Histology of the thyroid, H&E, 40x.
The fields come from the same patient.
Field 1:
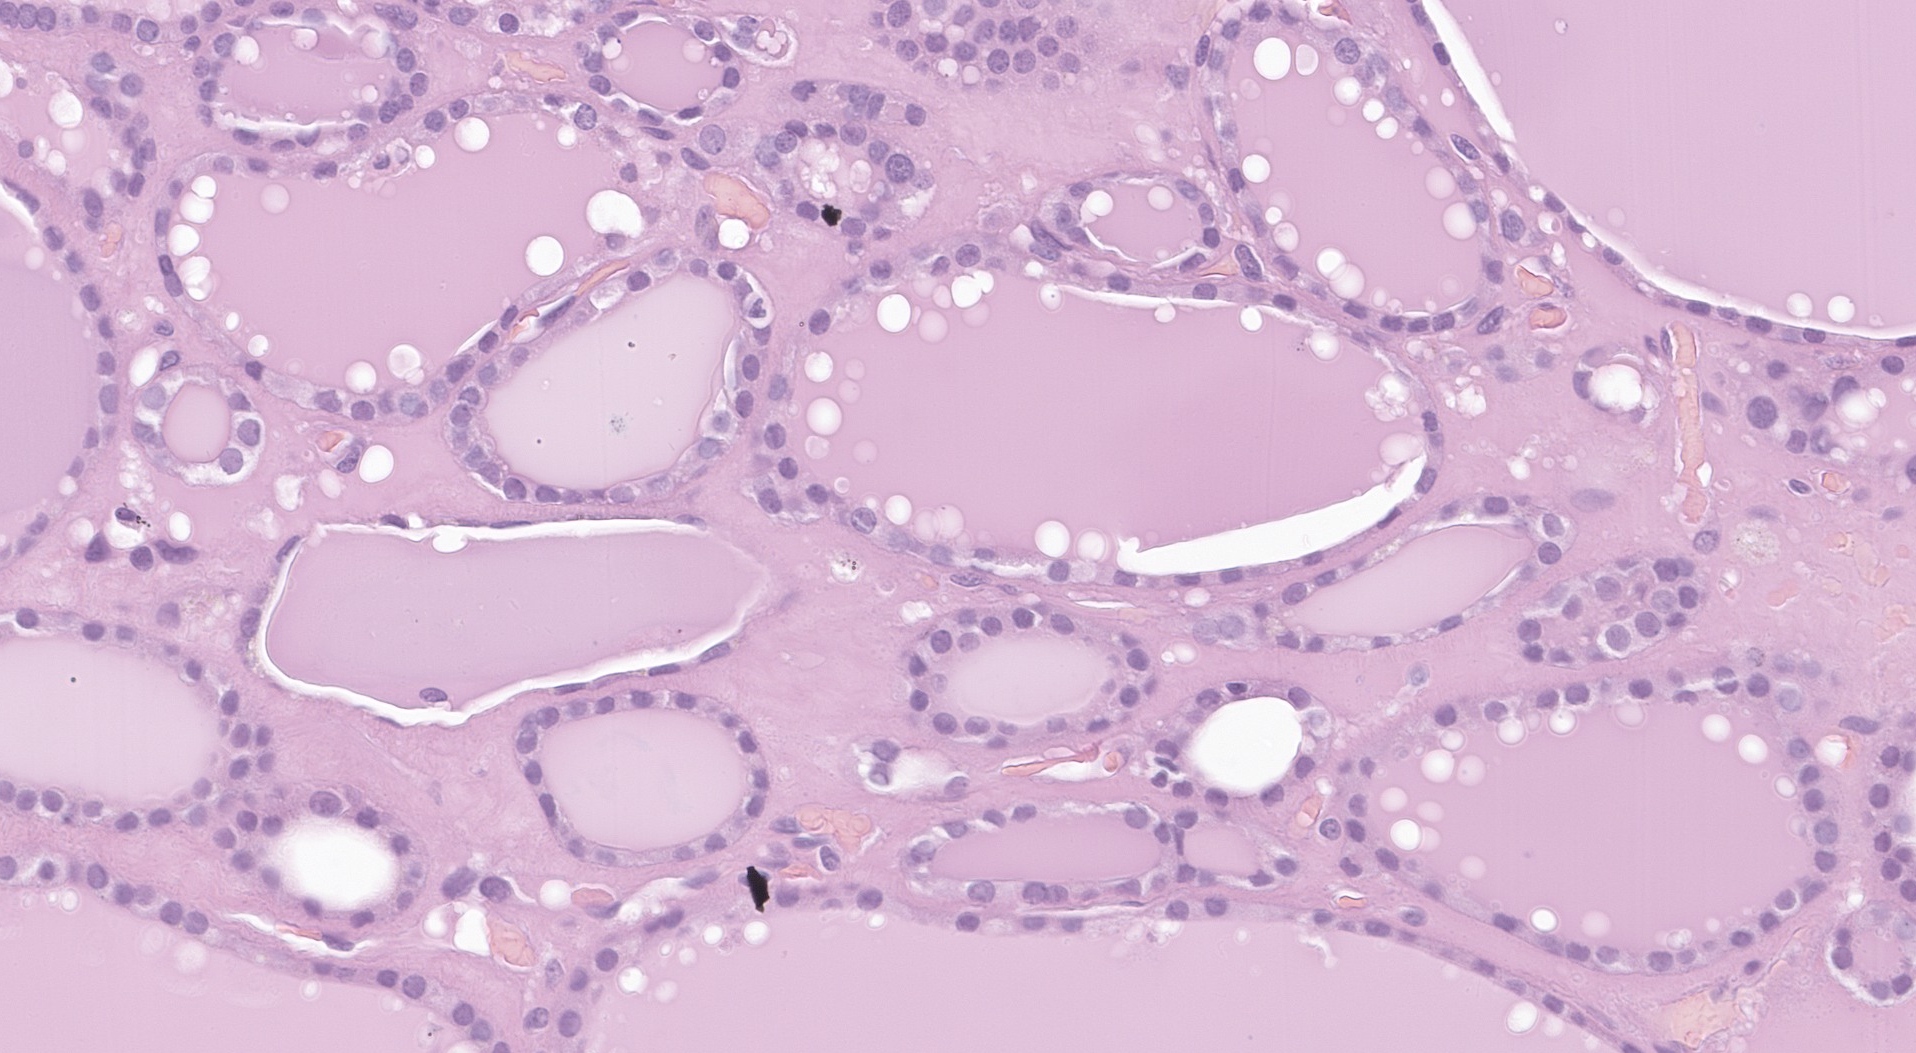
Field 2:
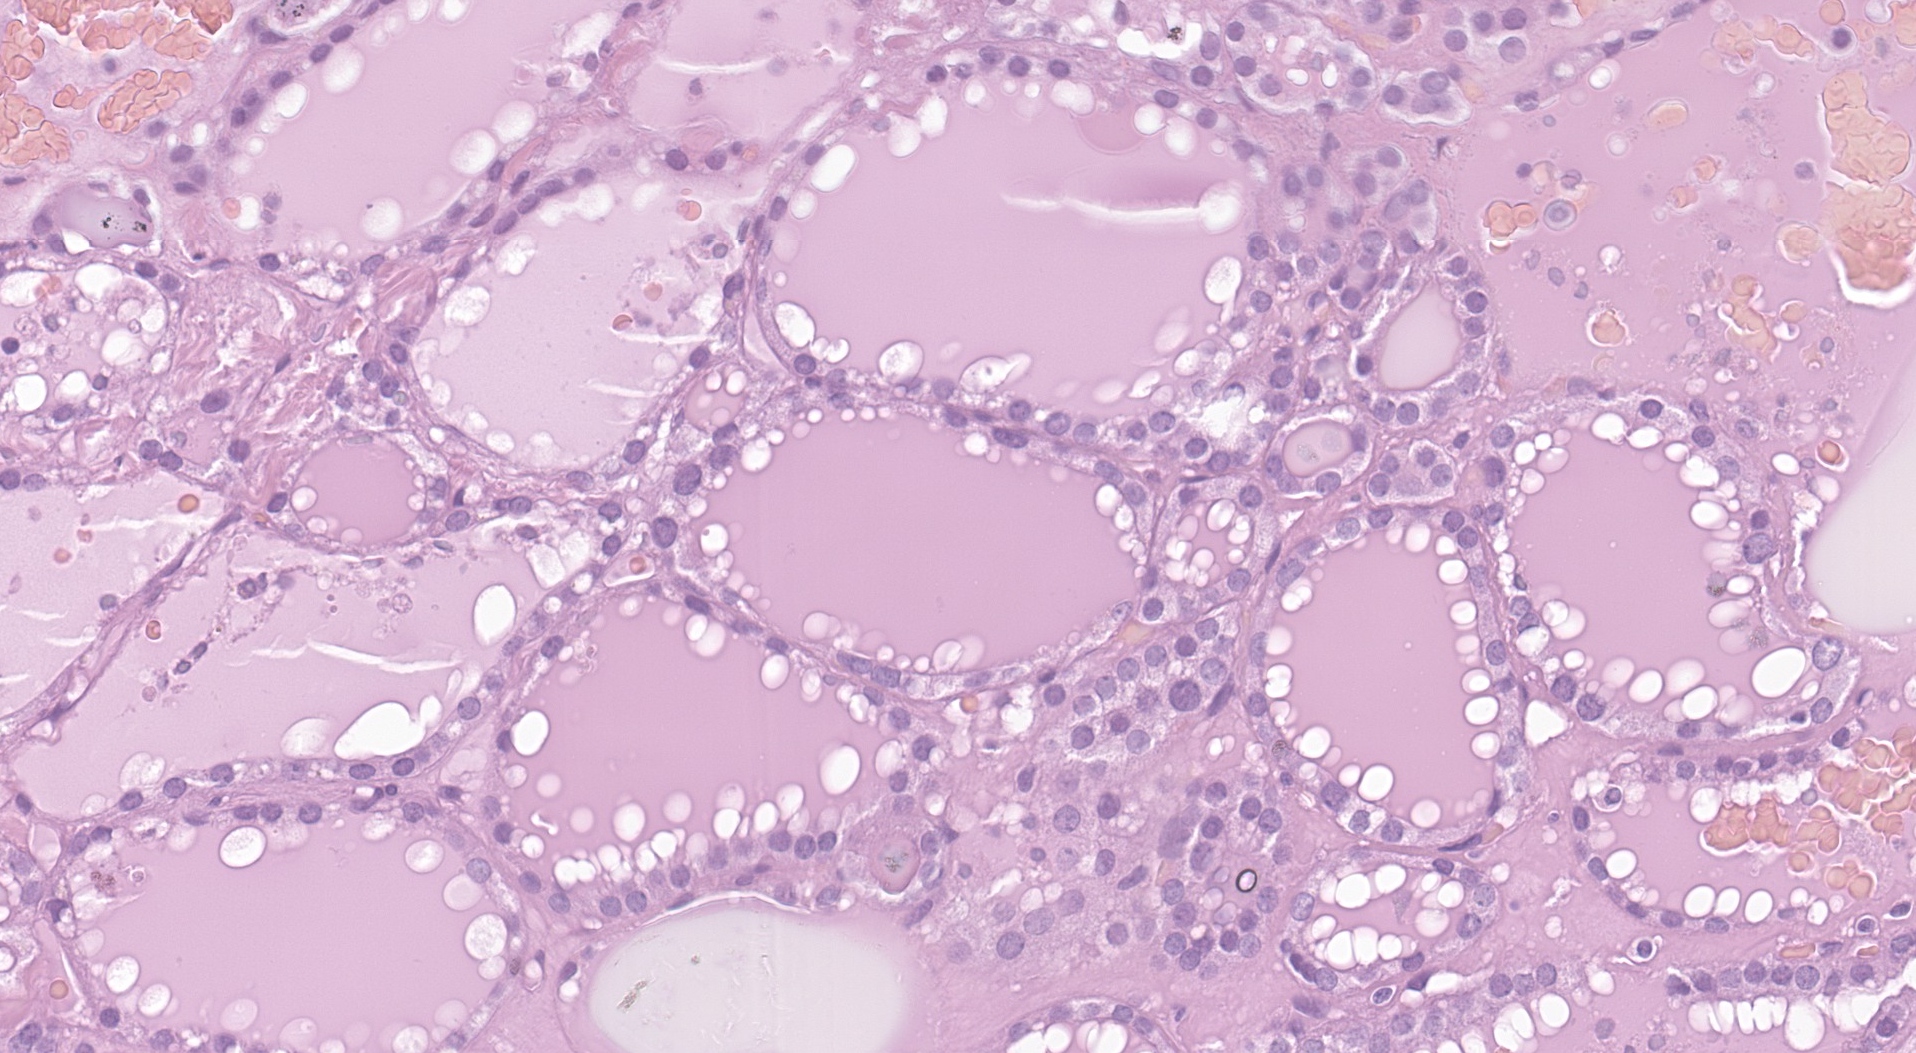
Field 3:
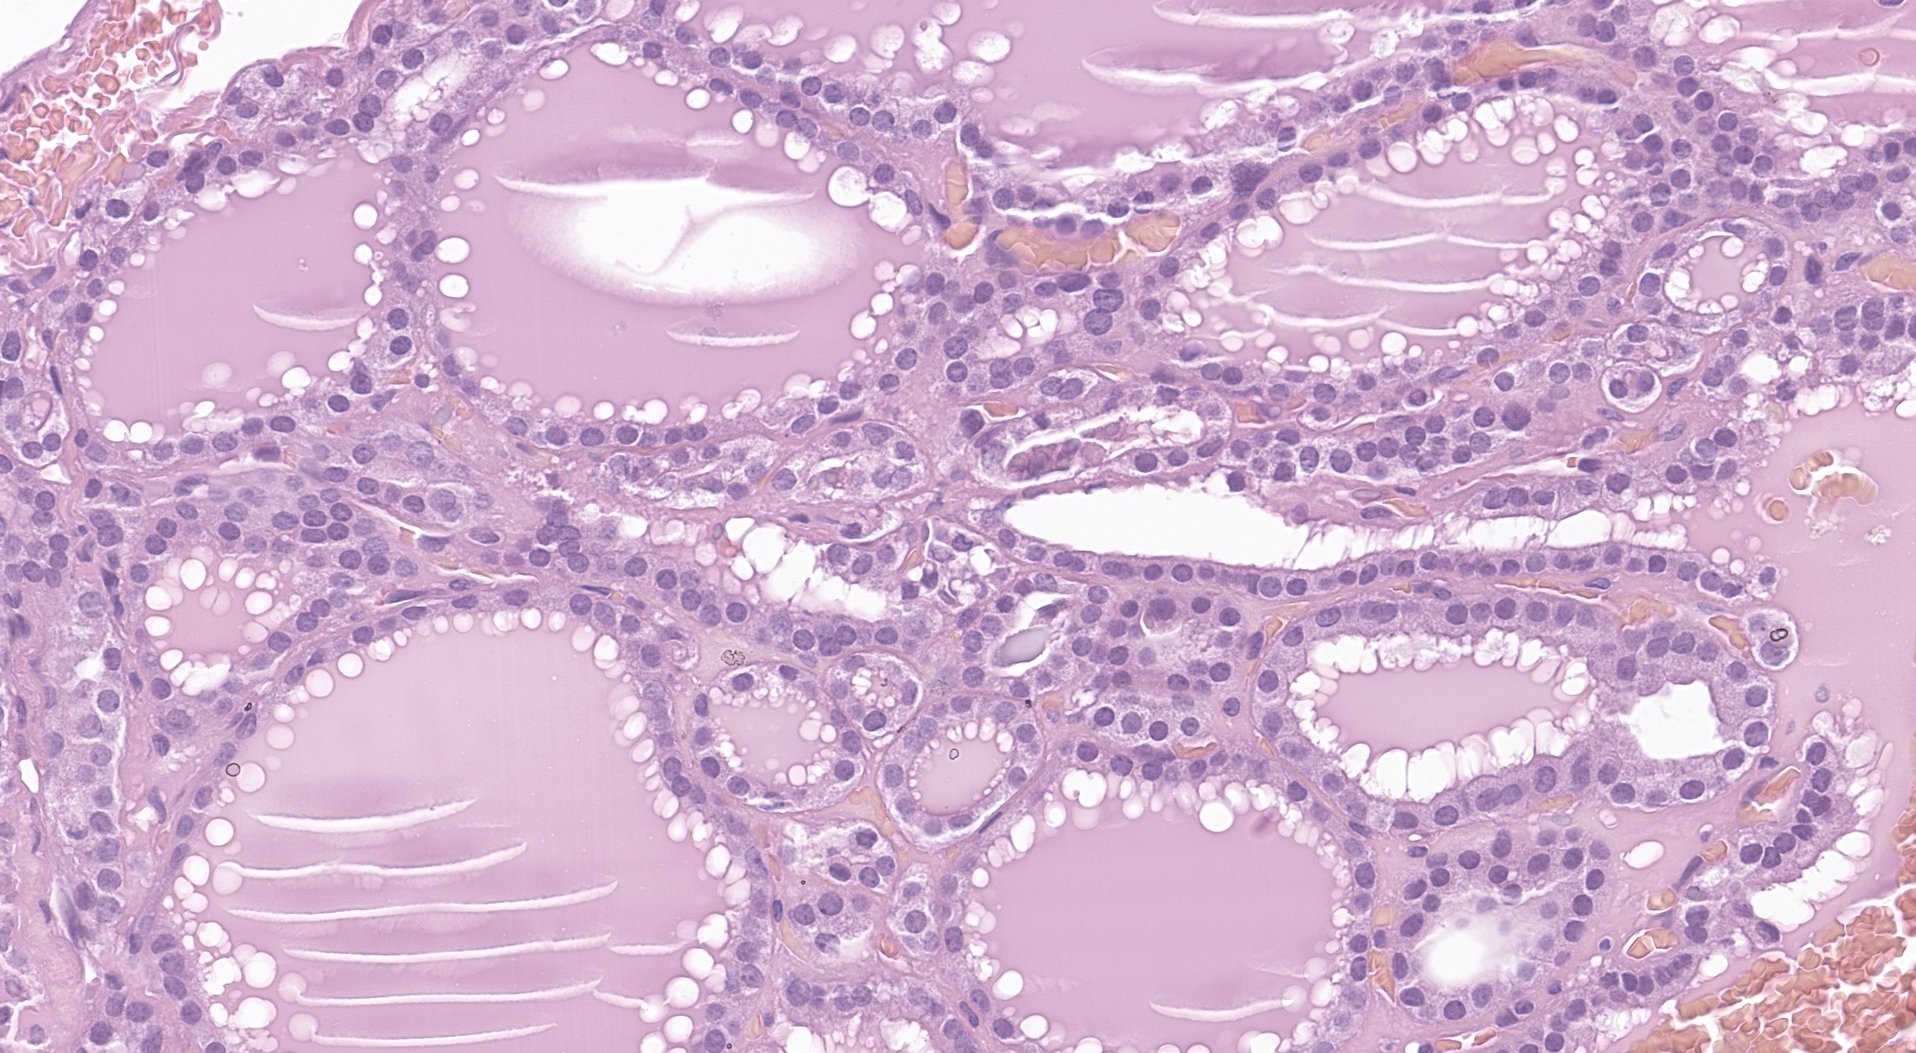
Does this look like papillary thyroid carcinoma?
No. This thyroid tissue does not look like papillary carcinoma.